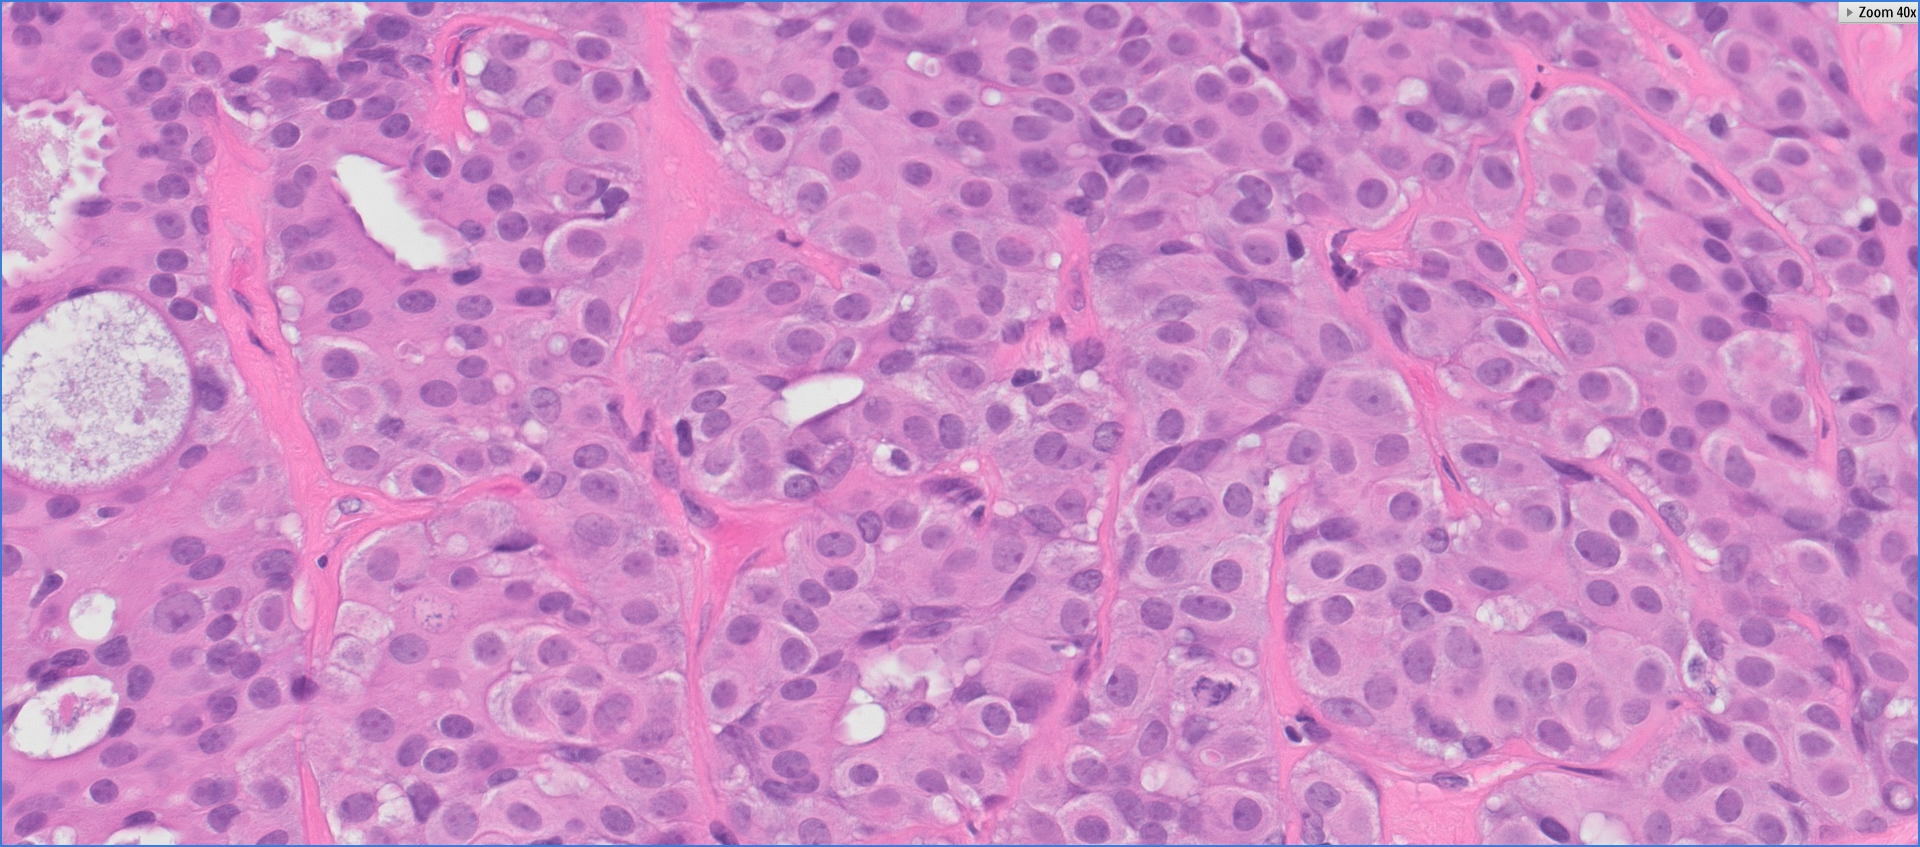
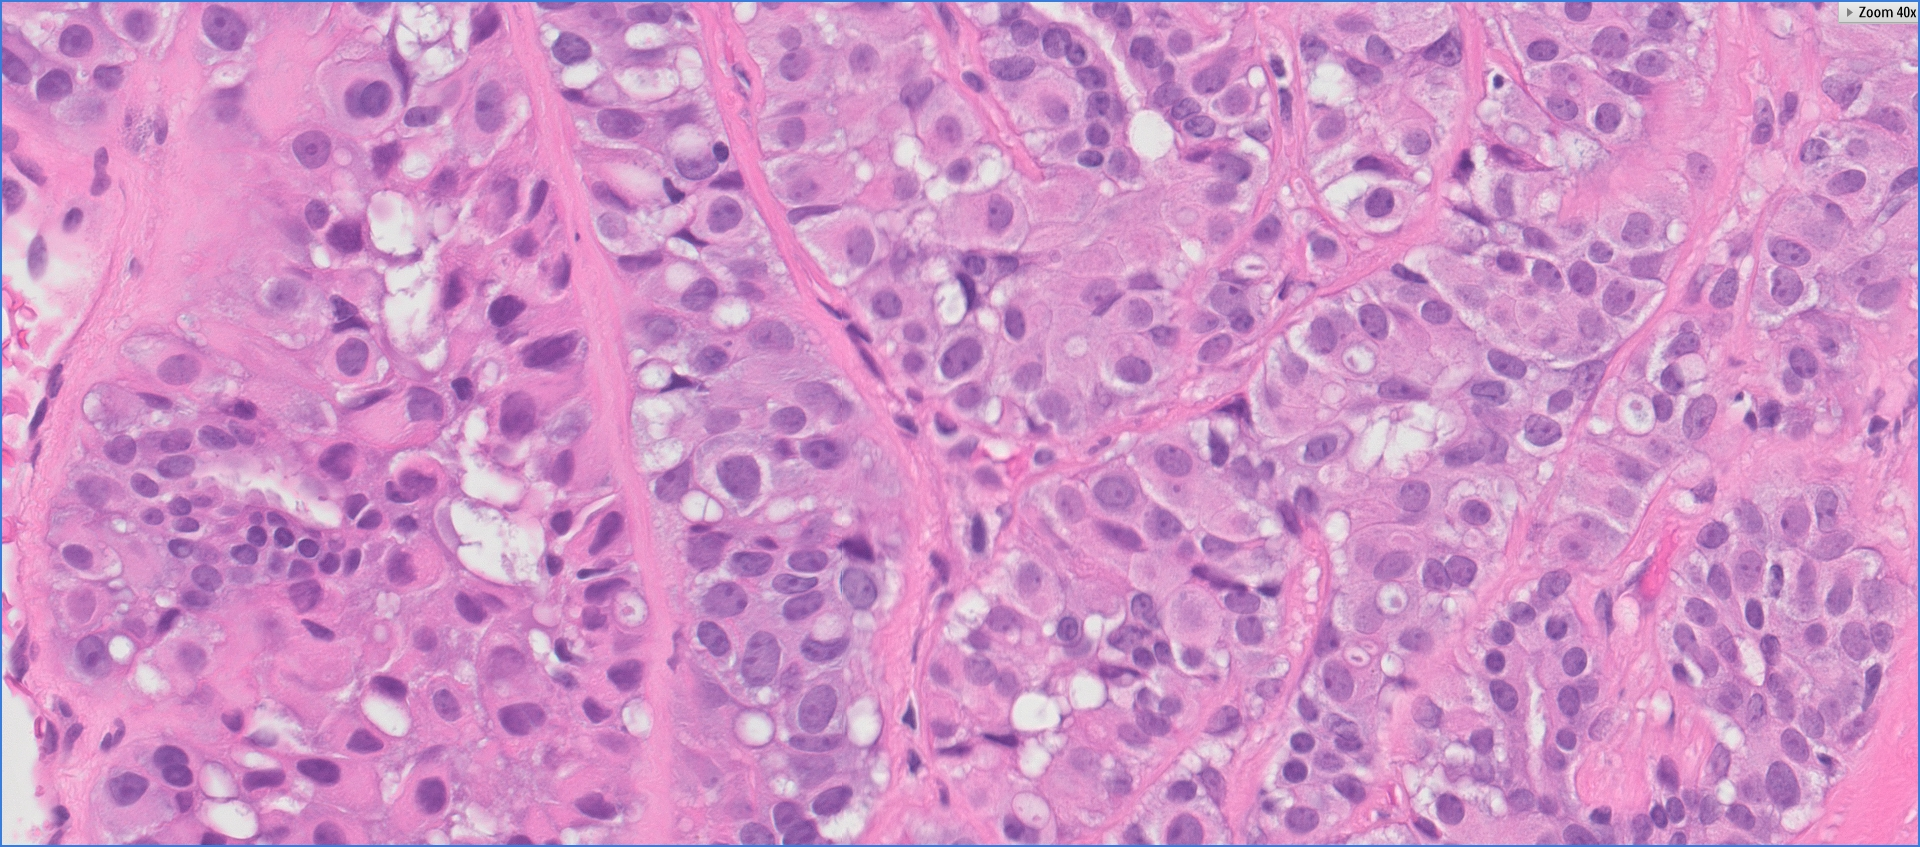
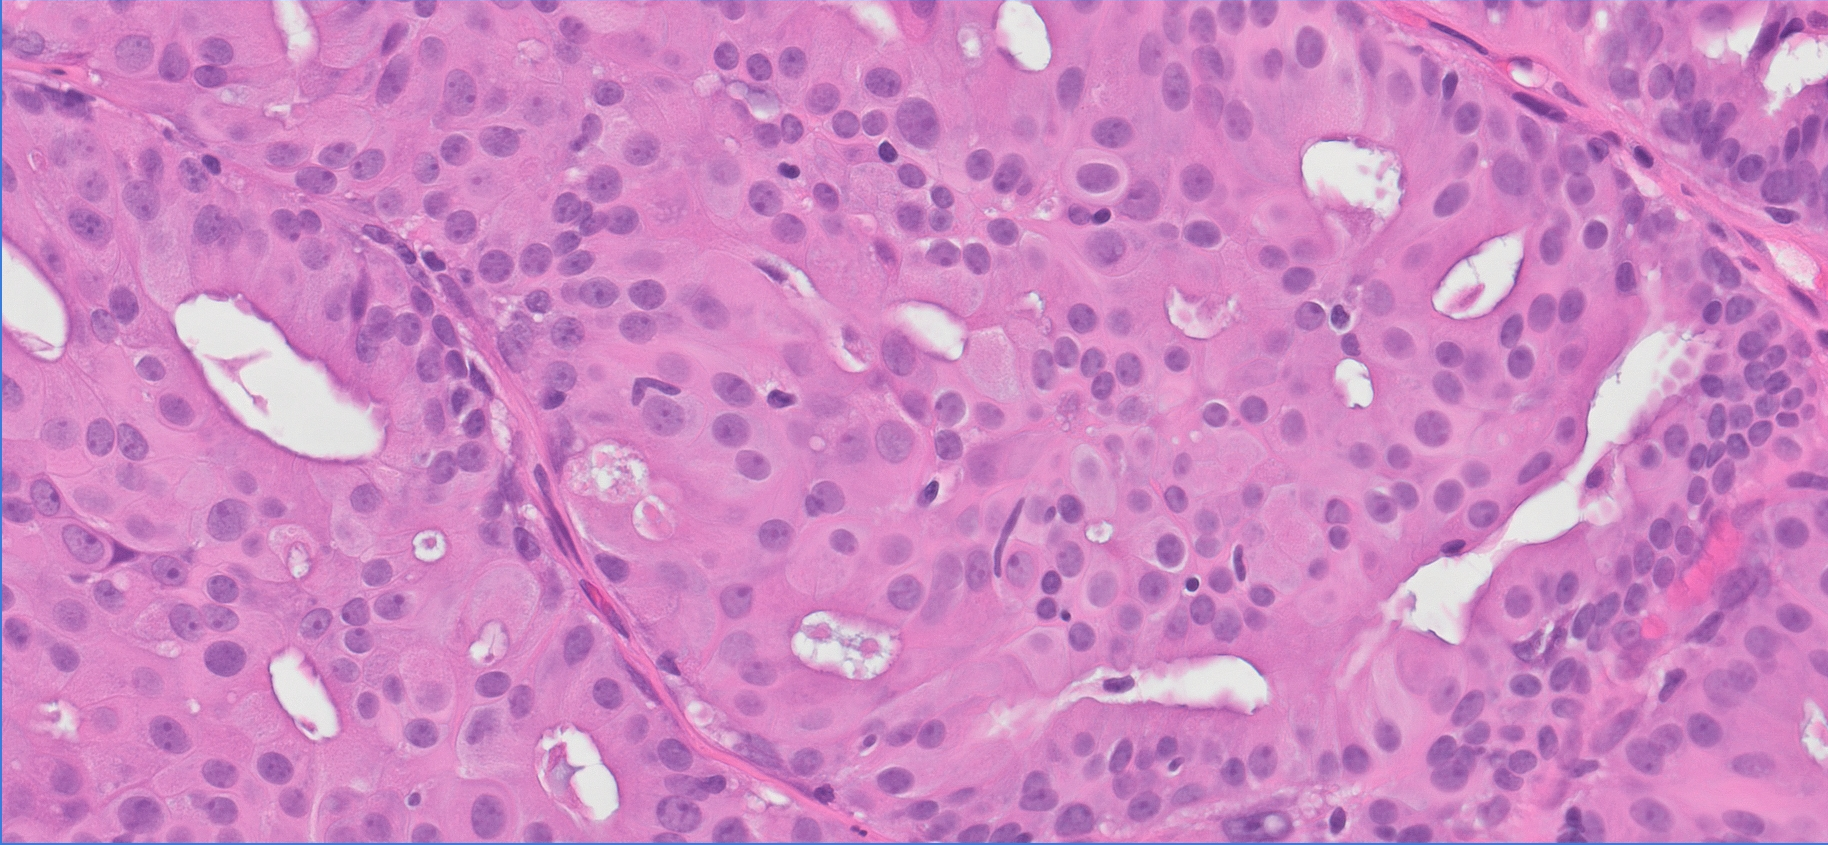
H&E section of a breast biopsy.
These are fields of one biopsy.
Lesion in these ducts: ductal carcinoma in situ (DCIS), low to intermediate nuclear grade.